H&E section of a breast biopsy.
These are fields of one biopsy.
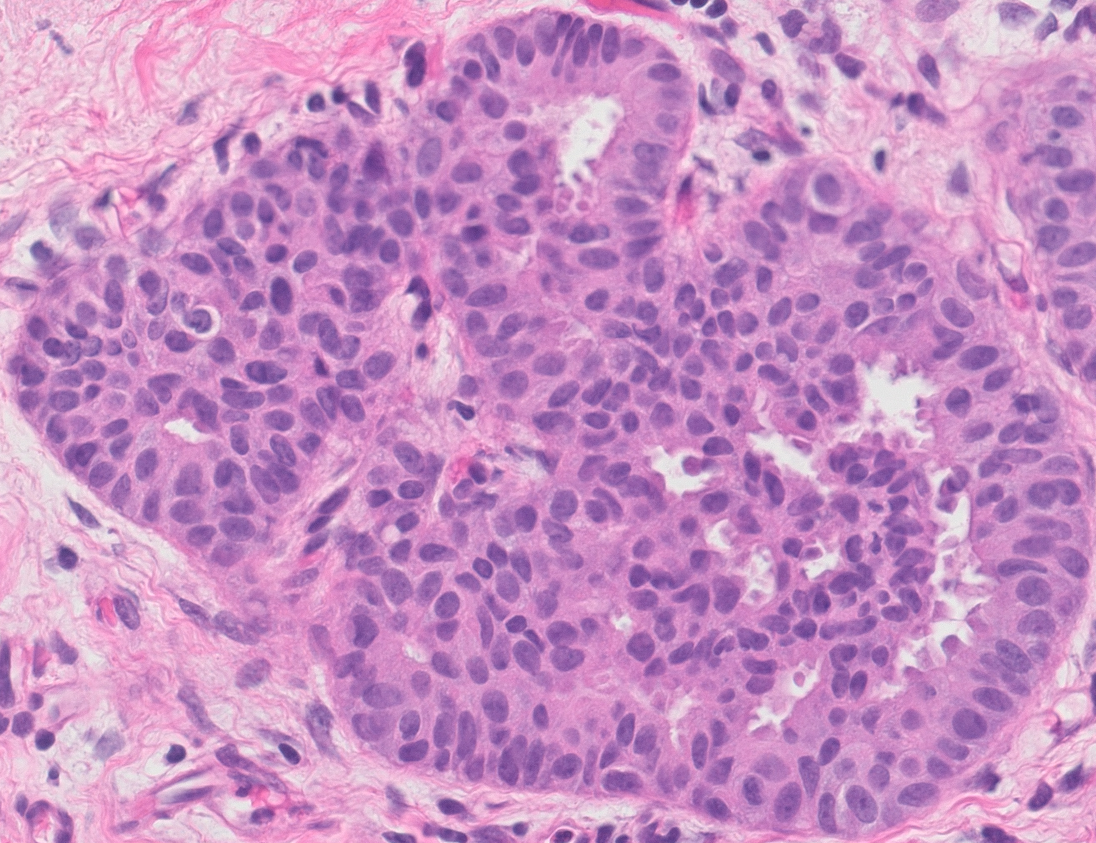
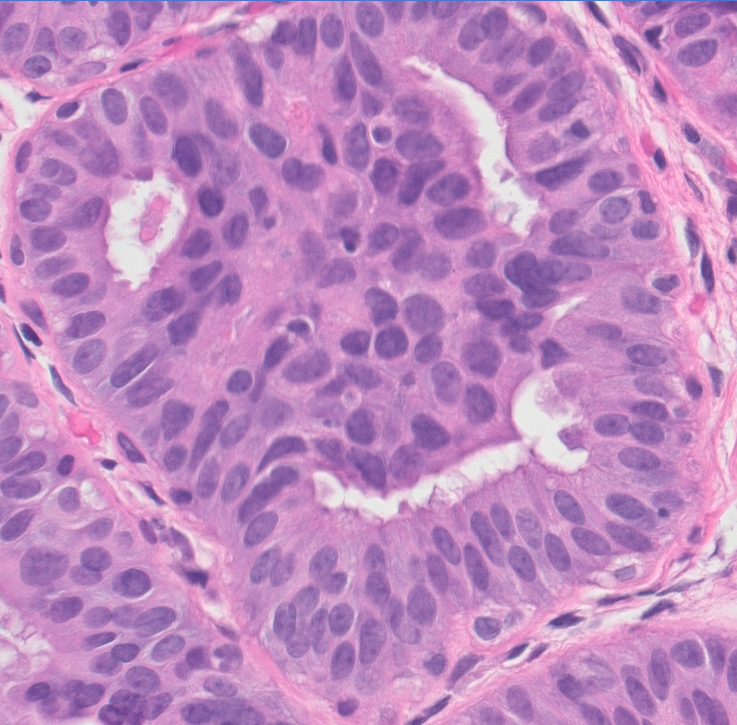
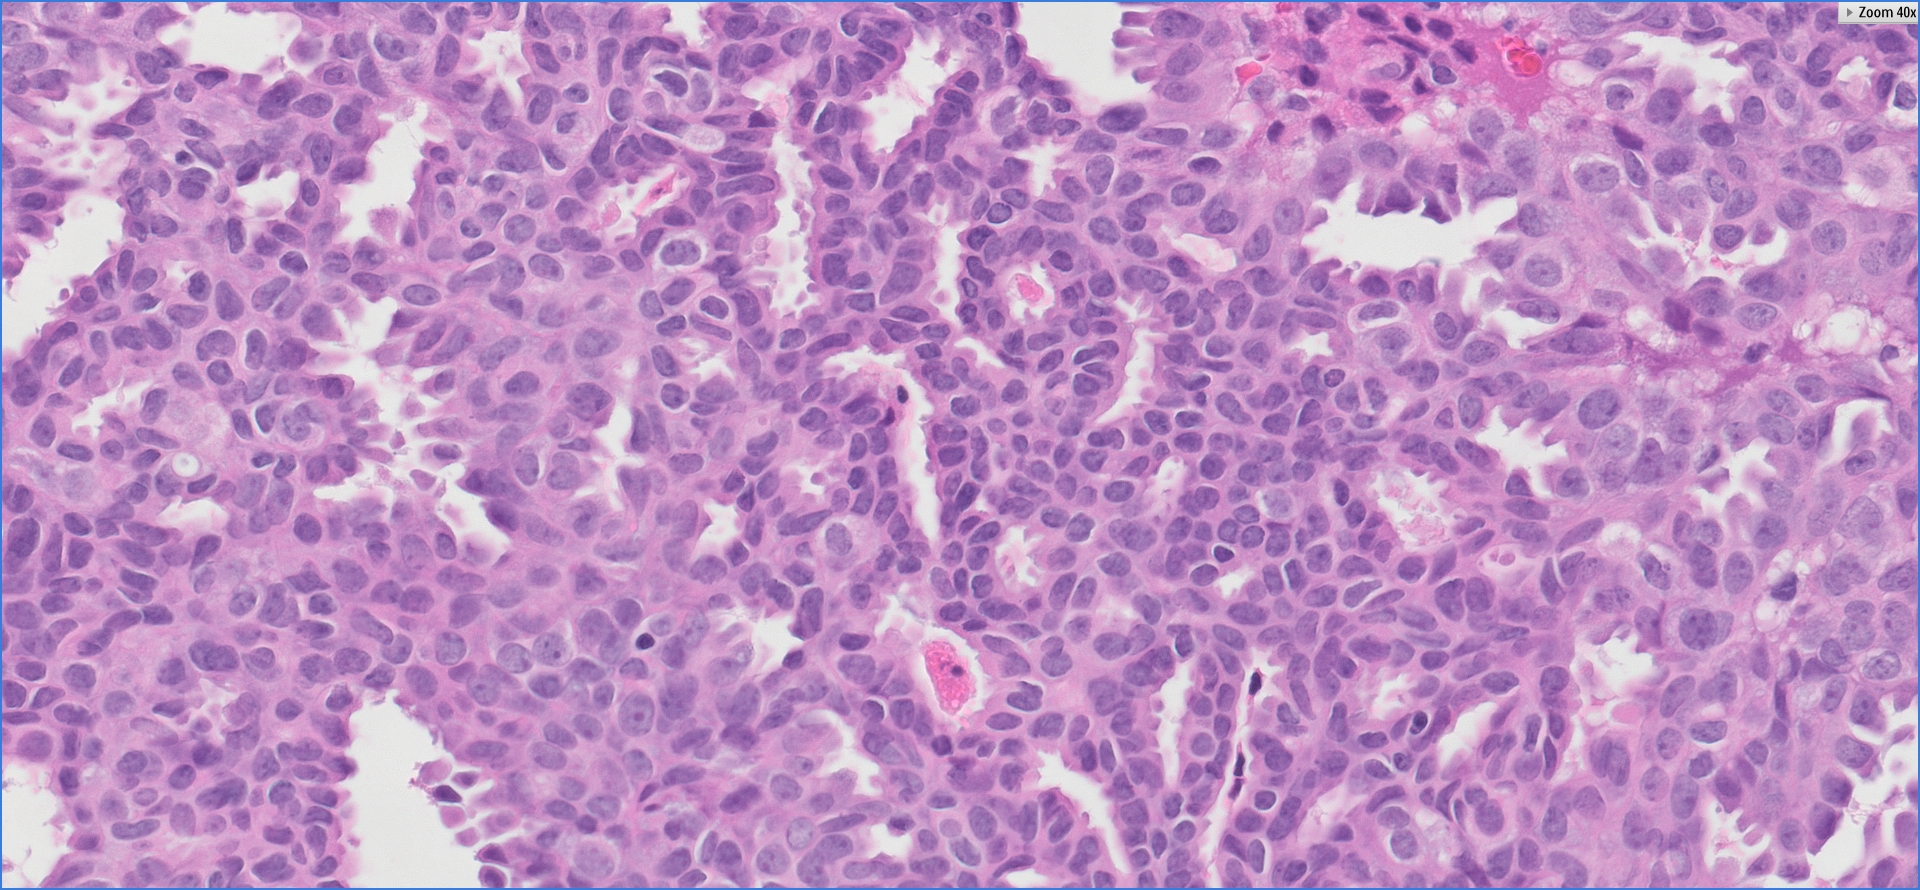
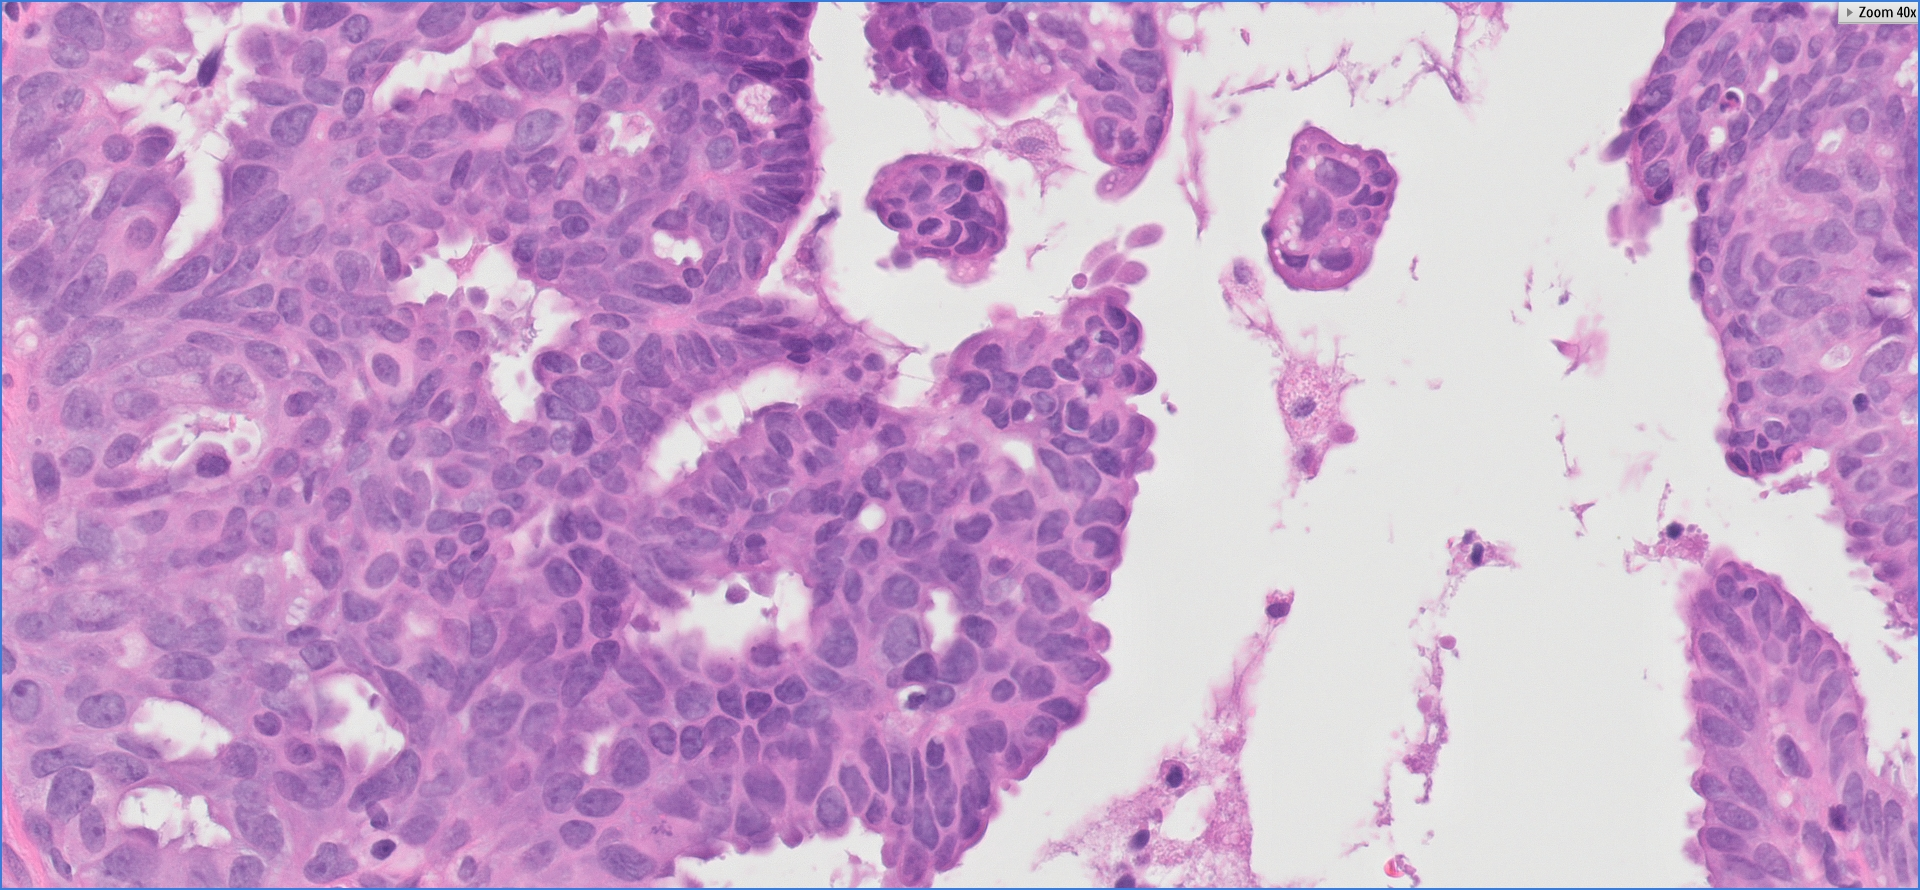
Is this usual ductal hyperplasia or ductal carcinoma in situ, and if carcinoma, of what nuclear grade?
Ductal carcinoma in situ.
Nuclear grade 2.